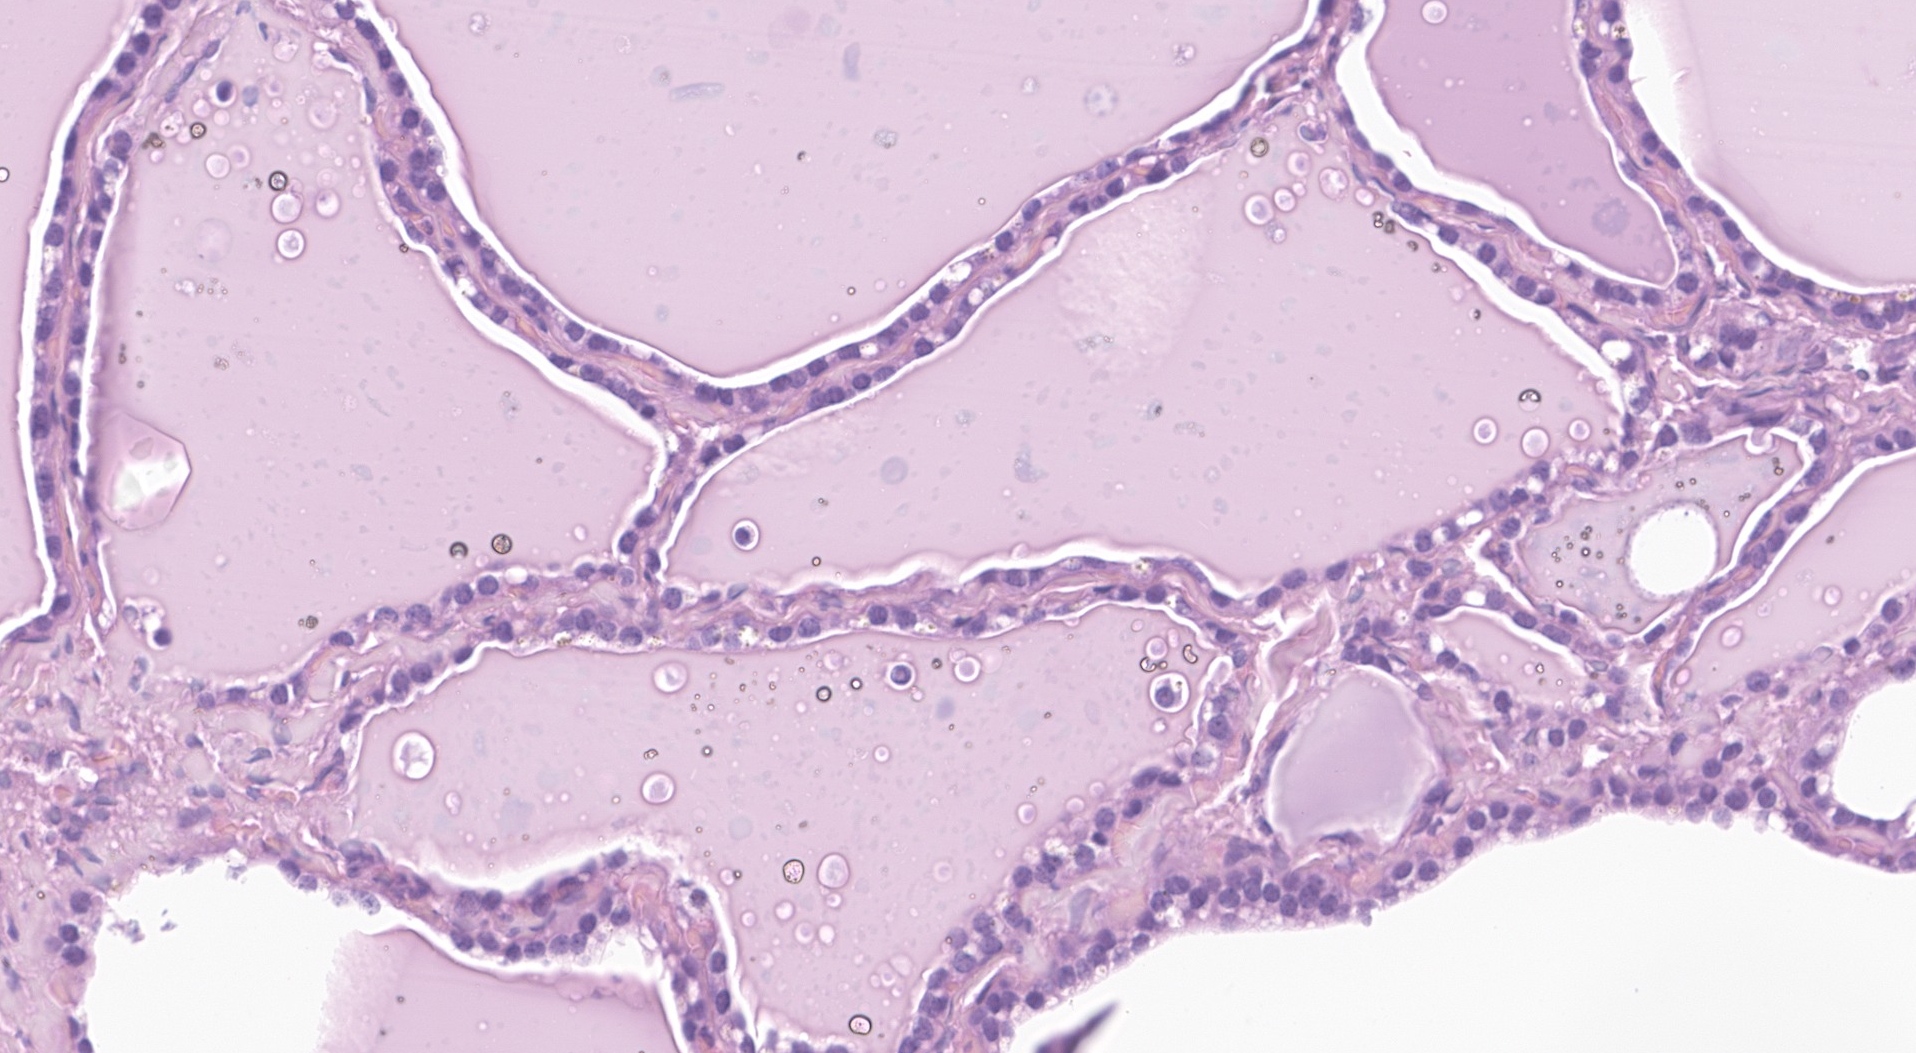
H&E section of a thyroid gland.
Features of papillary thyroid carcinoma are not seen.